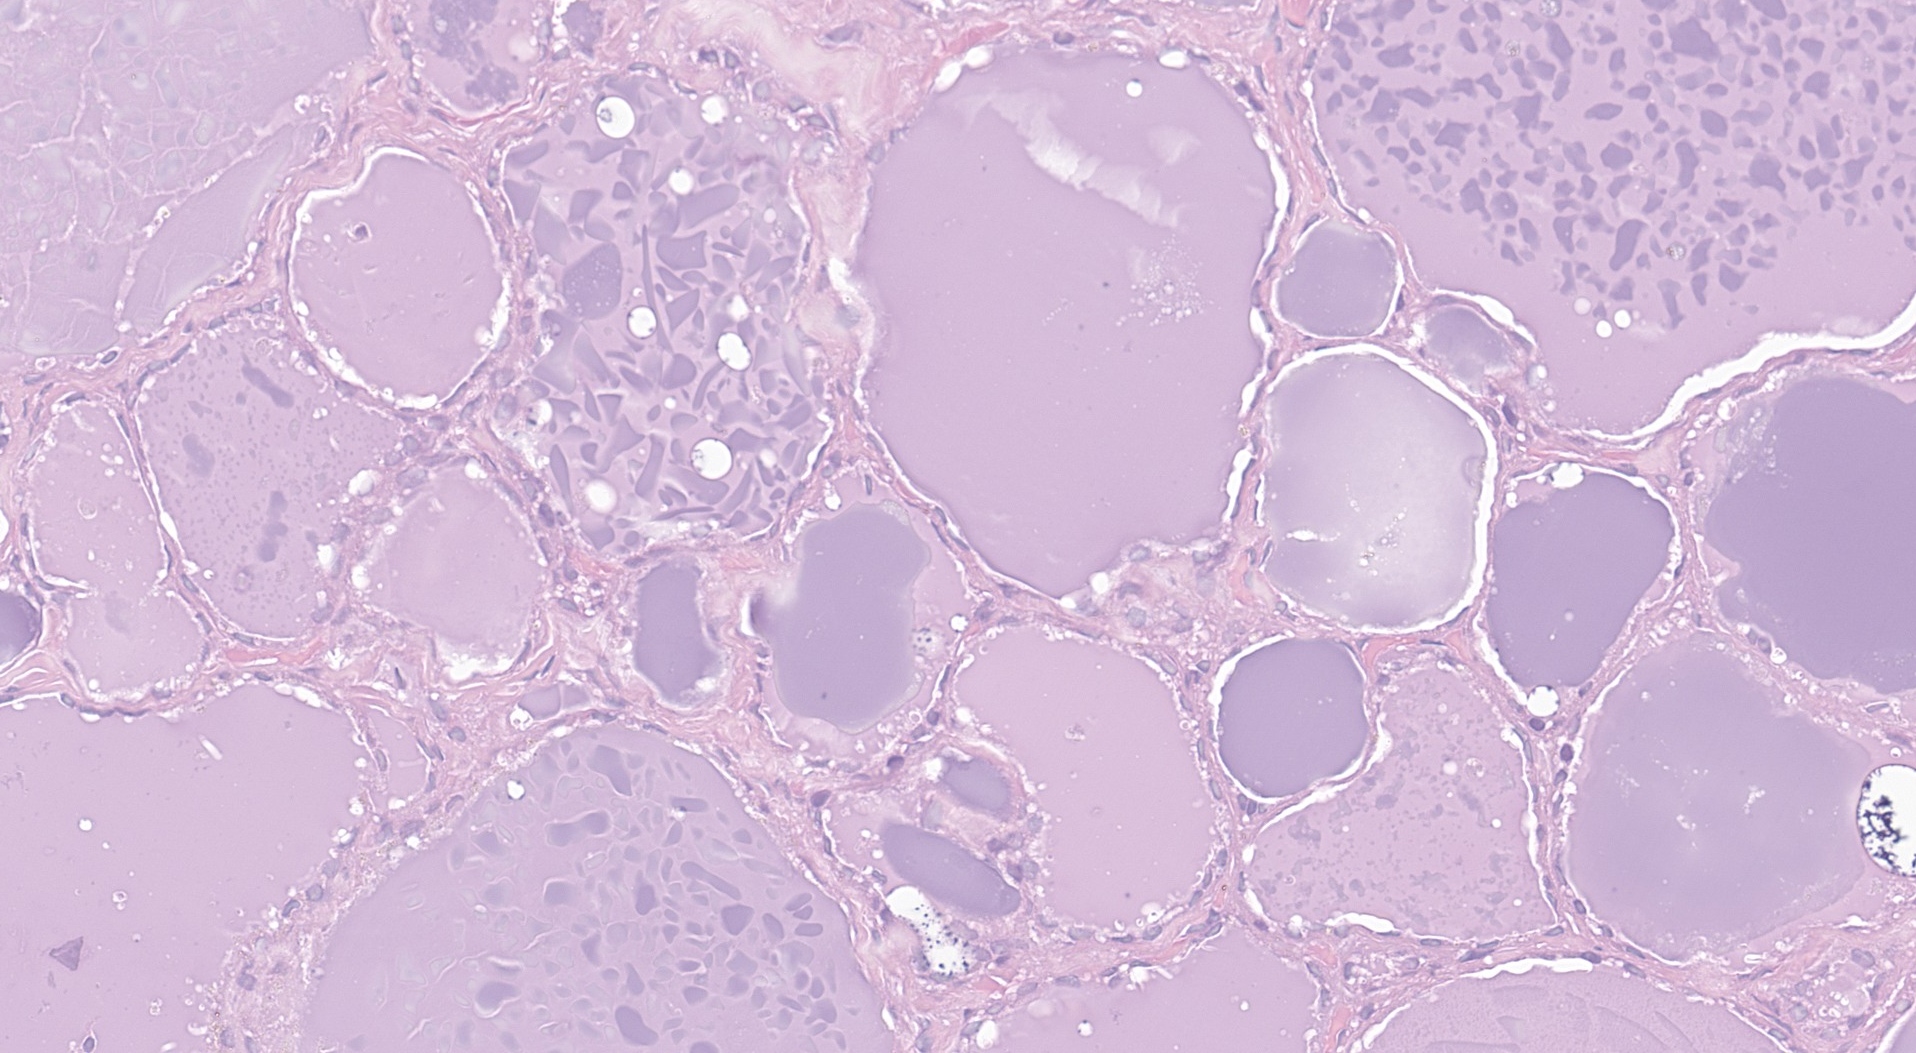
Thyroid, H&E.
There are no features of papillary thyroid carcinoma.